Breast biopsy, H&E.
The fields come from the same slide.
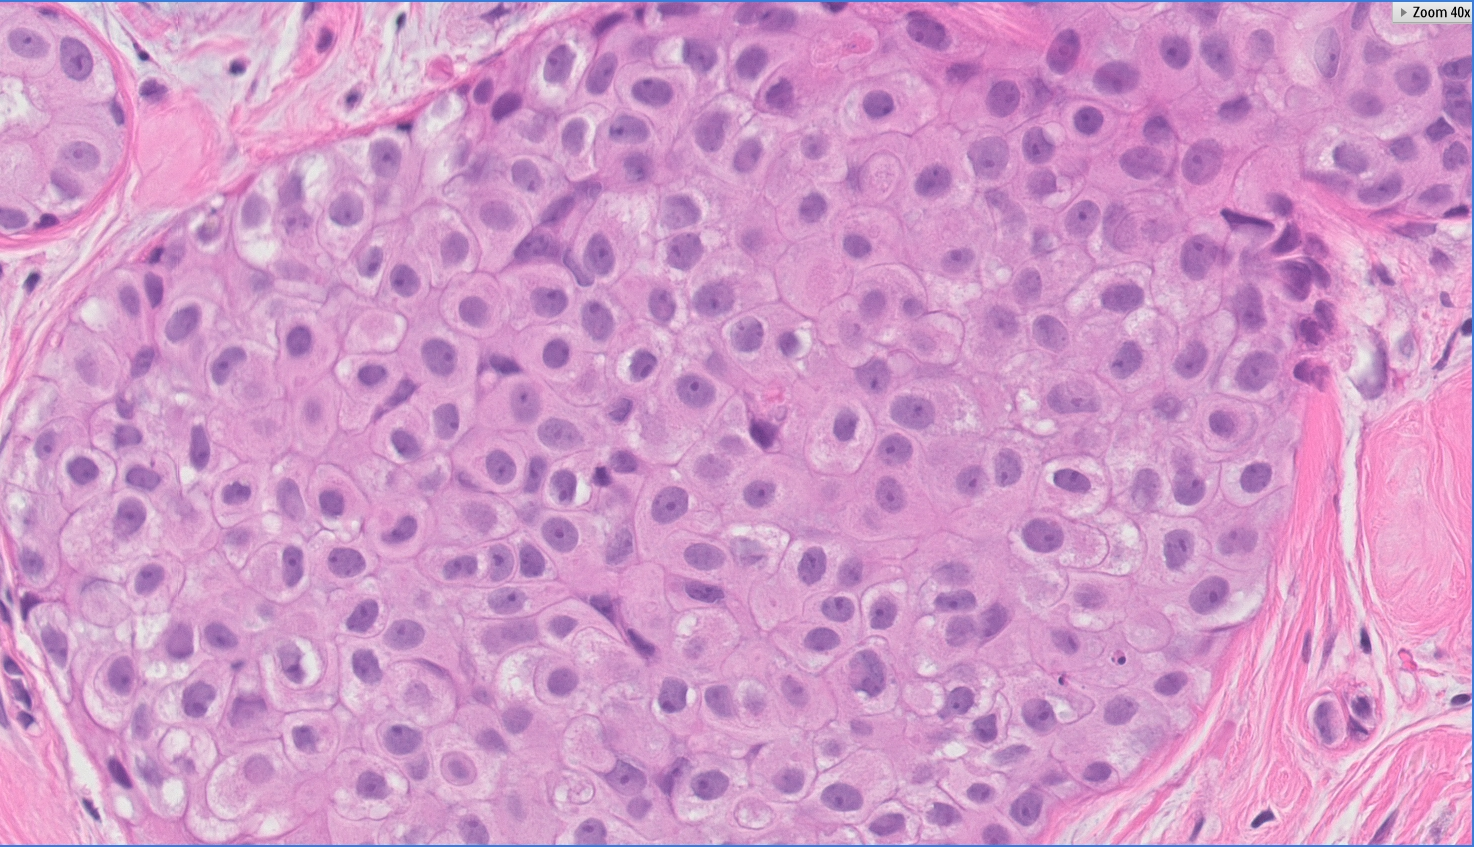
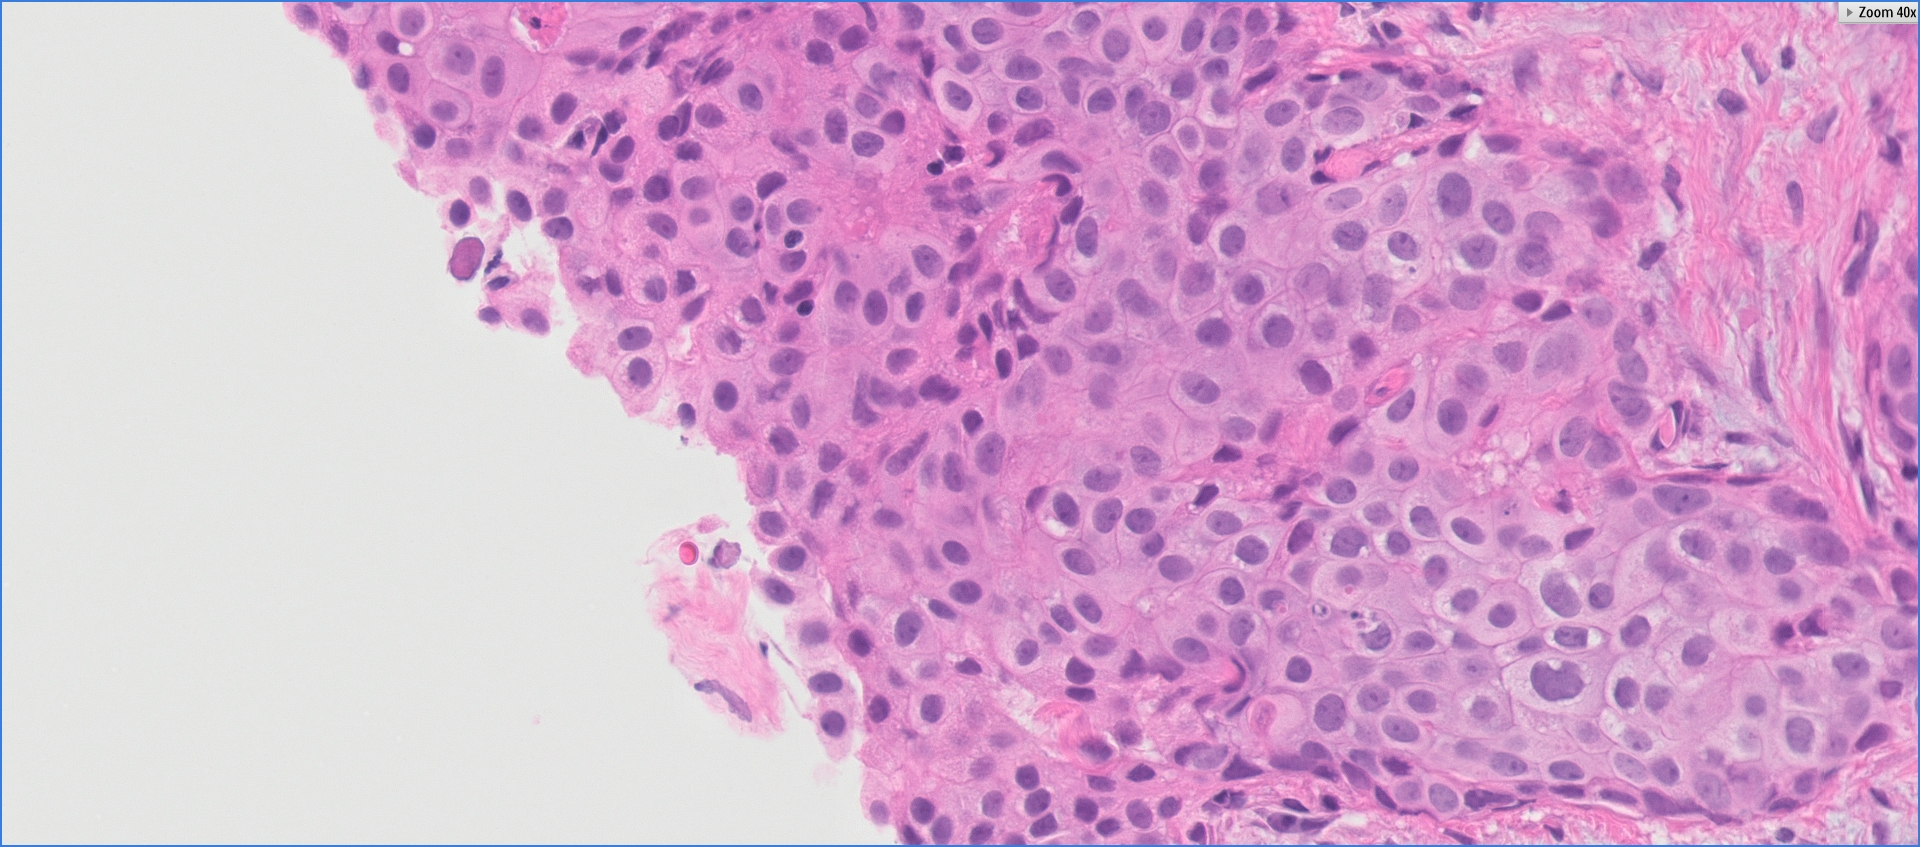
Intraductal lesion: ductal carcinoma in situ (DCIS), intermediate nuclear grade.